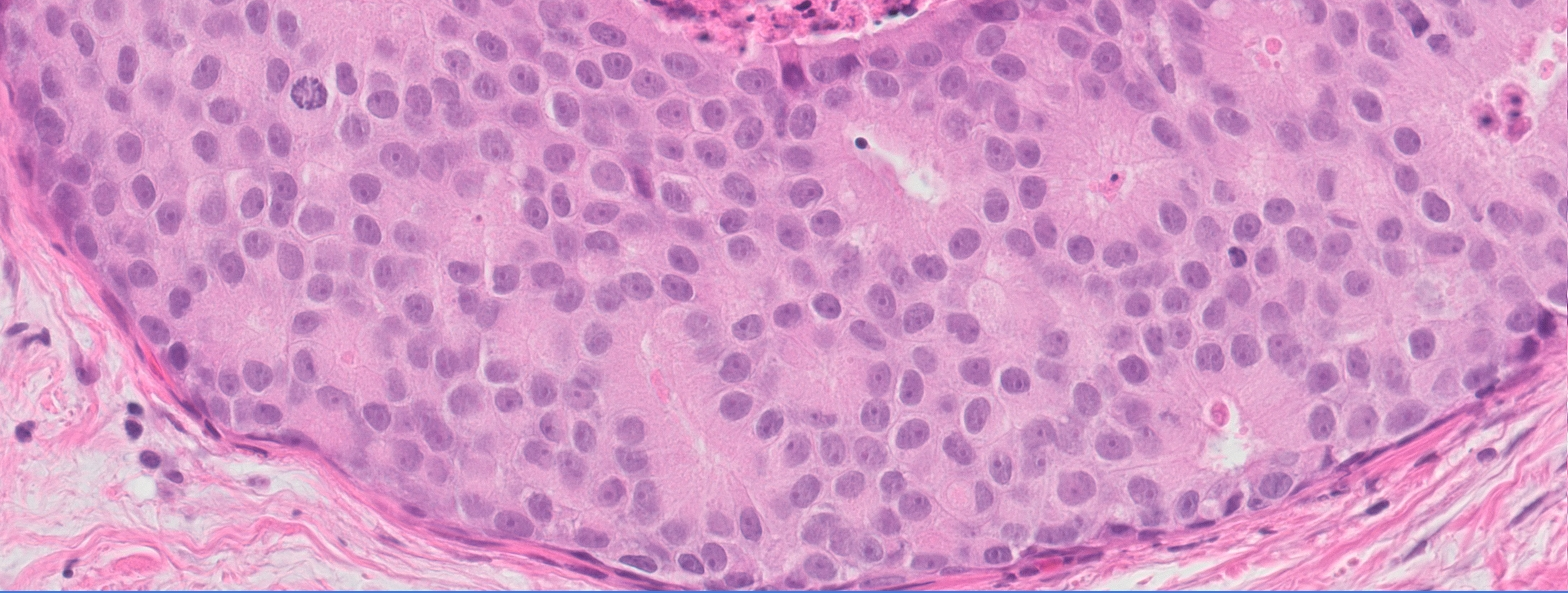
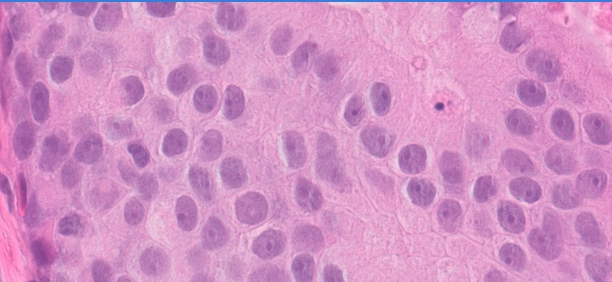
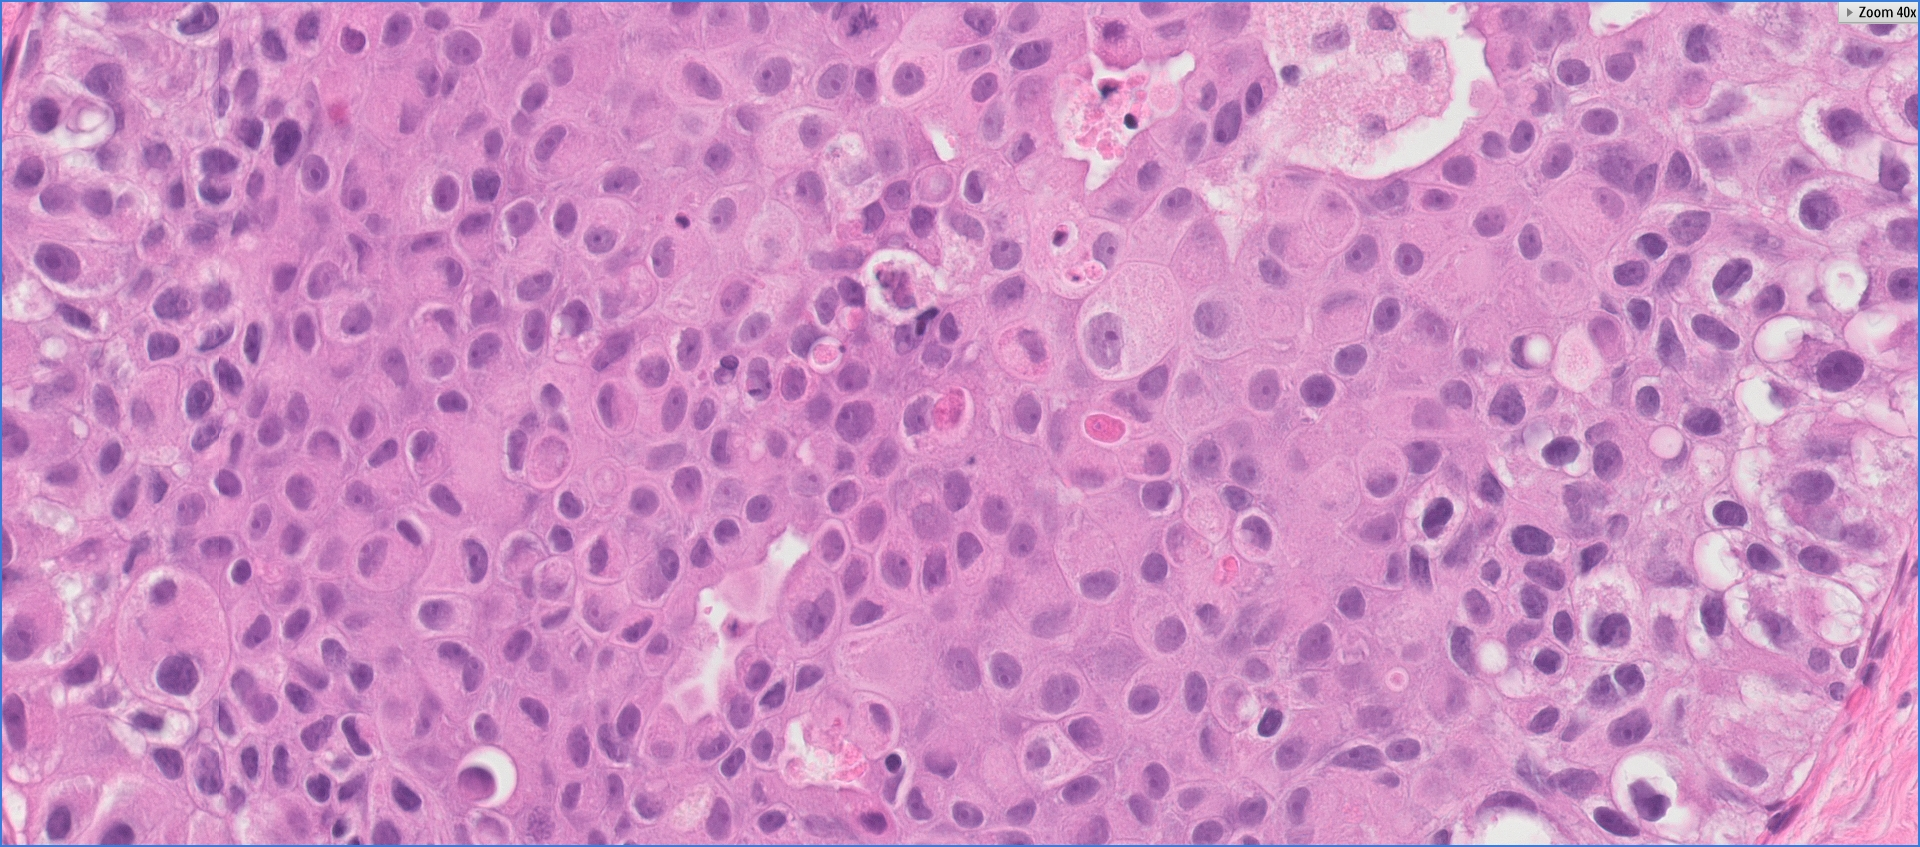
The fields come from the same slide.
Histology of a breast duct lesion.
The findings are those of ductal carcinoma in situ (DCIS), nuclear grade 2.